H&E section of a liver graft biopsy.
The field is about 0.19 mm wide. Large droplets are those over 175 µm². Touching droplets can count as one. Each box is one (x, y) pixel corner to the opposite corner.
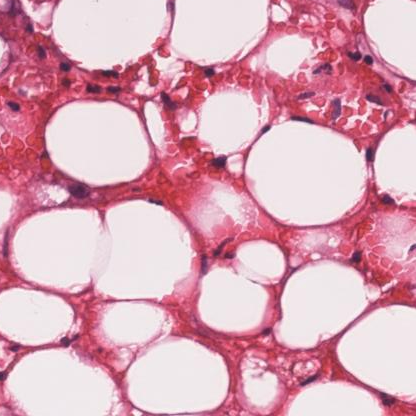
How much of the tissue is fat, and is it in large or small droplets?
About 53%.
Mostly large droplets by area: about 20 large droplets (about 52% of the tissue) and 10 small droplets.
The 12 largest droplets:
(0, 287) to (73, 342)
(5, 350) to (112, 415)
(10, 199) to (188, 296)
(43, 100) to (145, 185)
(52, 0) to (166, 66)
(126, 337) to (231, 412)
(172, 0) to (267, 65)
(197, 272) to (267, 330)
(246, 117) to (365, 224)
(277, 262) to (365, 344)
(337, 306) to (415, 398)
(363, 0) to (415, 77)